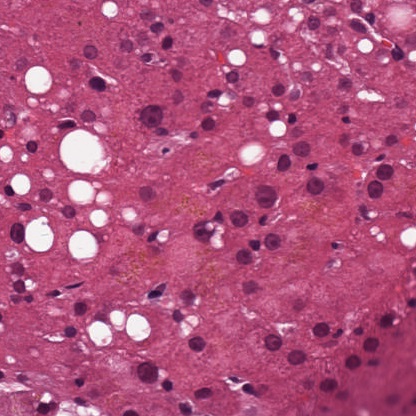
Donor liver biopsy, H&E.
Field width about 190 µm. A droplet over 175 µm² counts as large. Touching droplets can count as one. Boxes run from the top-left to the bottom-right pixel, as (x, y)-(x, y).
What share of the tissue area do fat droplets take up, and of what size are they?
About 5%.
Mostly small droplets by area: 2 large fat droplets (about 1.3% of the tissue) and about 60 small fat droplets.